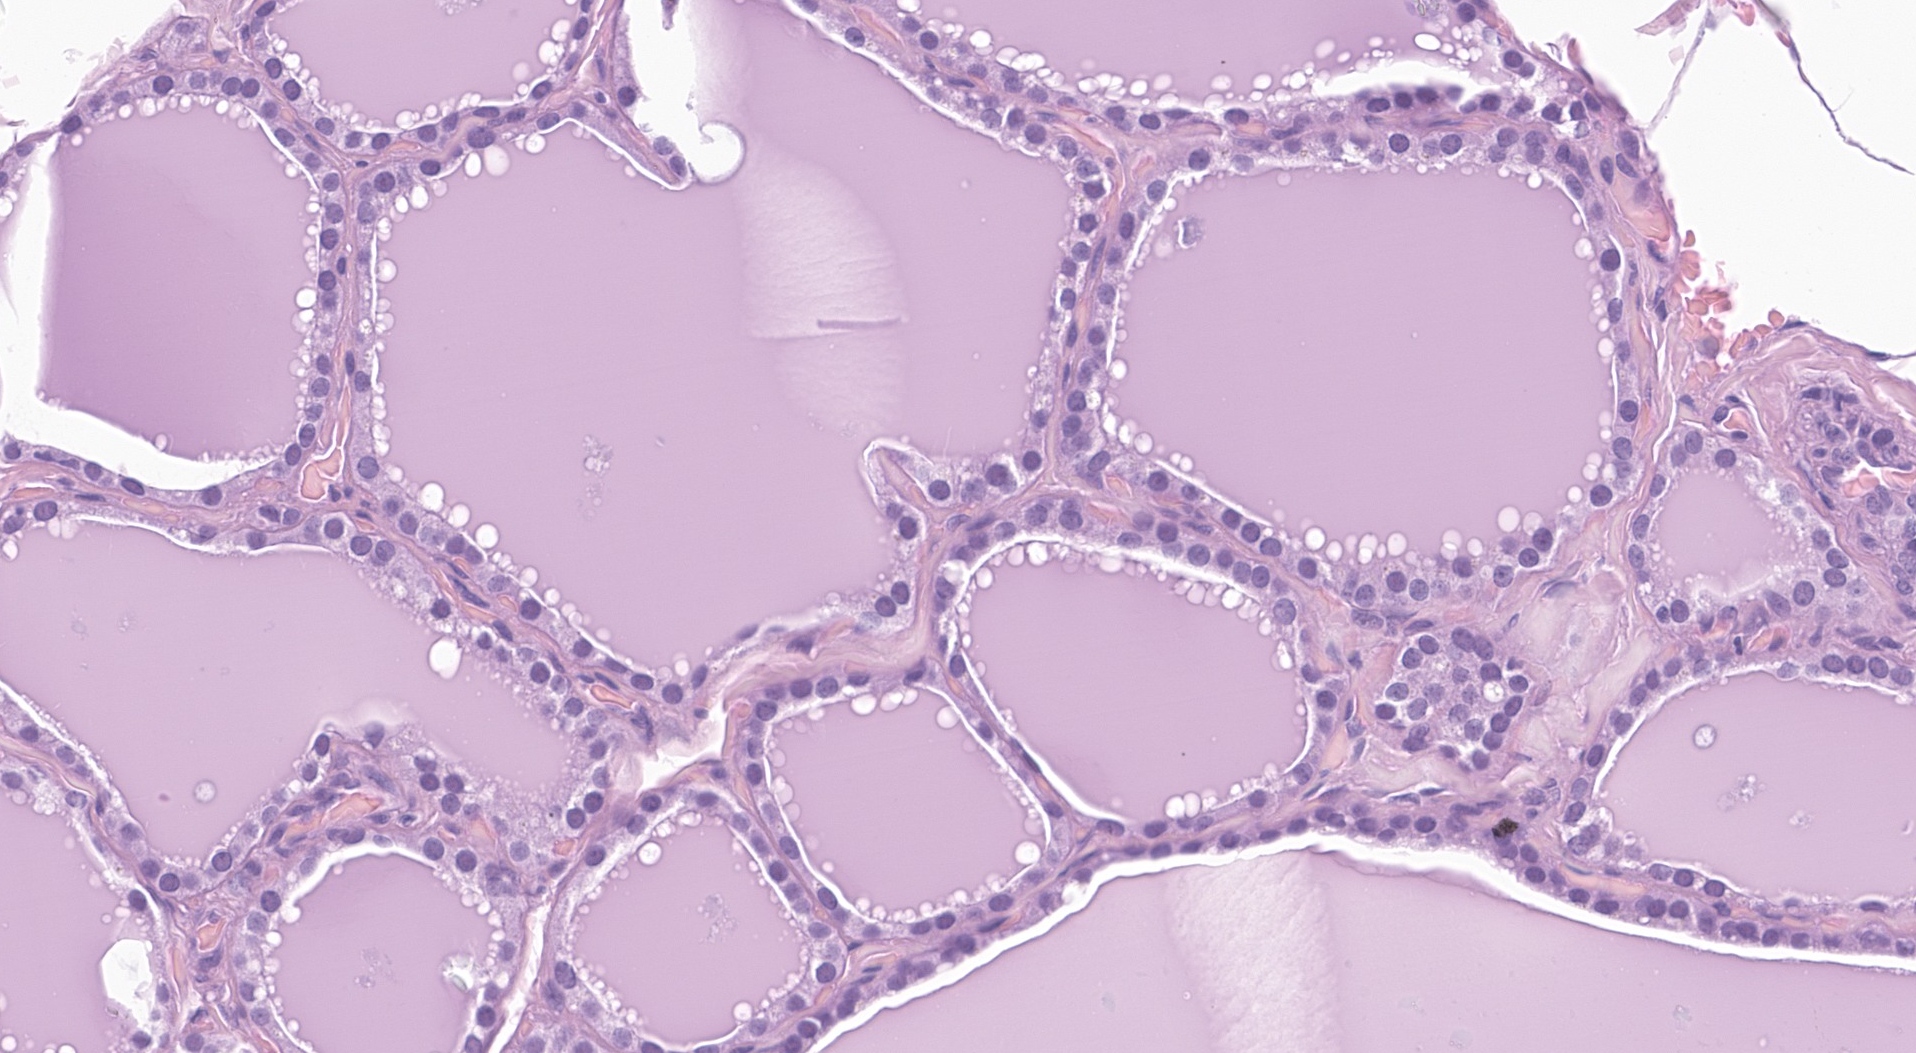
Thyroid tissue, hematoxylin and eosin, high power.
This thyroid tissue does not look like papillary carcinoma.